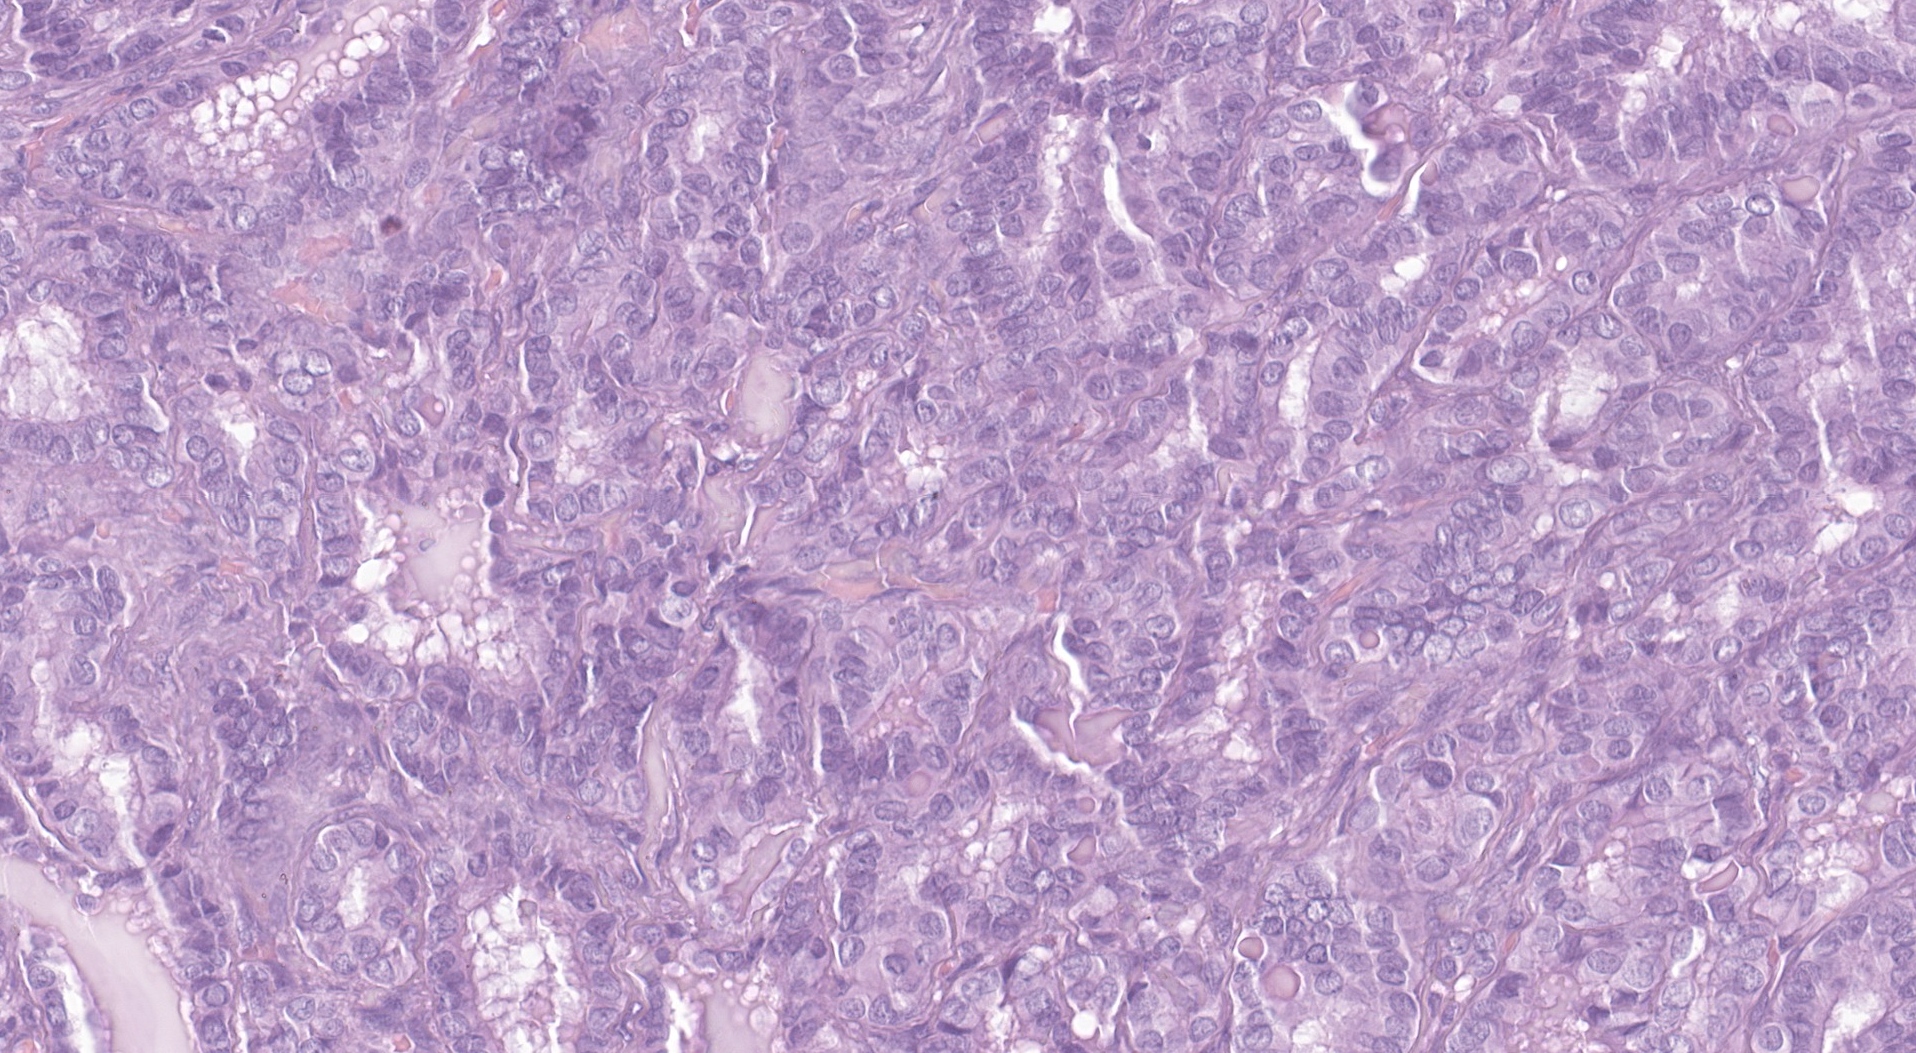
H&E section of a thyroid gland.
Impression: features of papillary thyroid carcinoma (PTC).